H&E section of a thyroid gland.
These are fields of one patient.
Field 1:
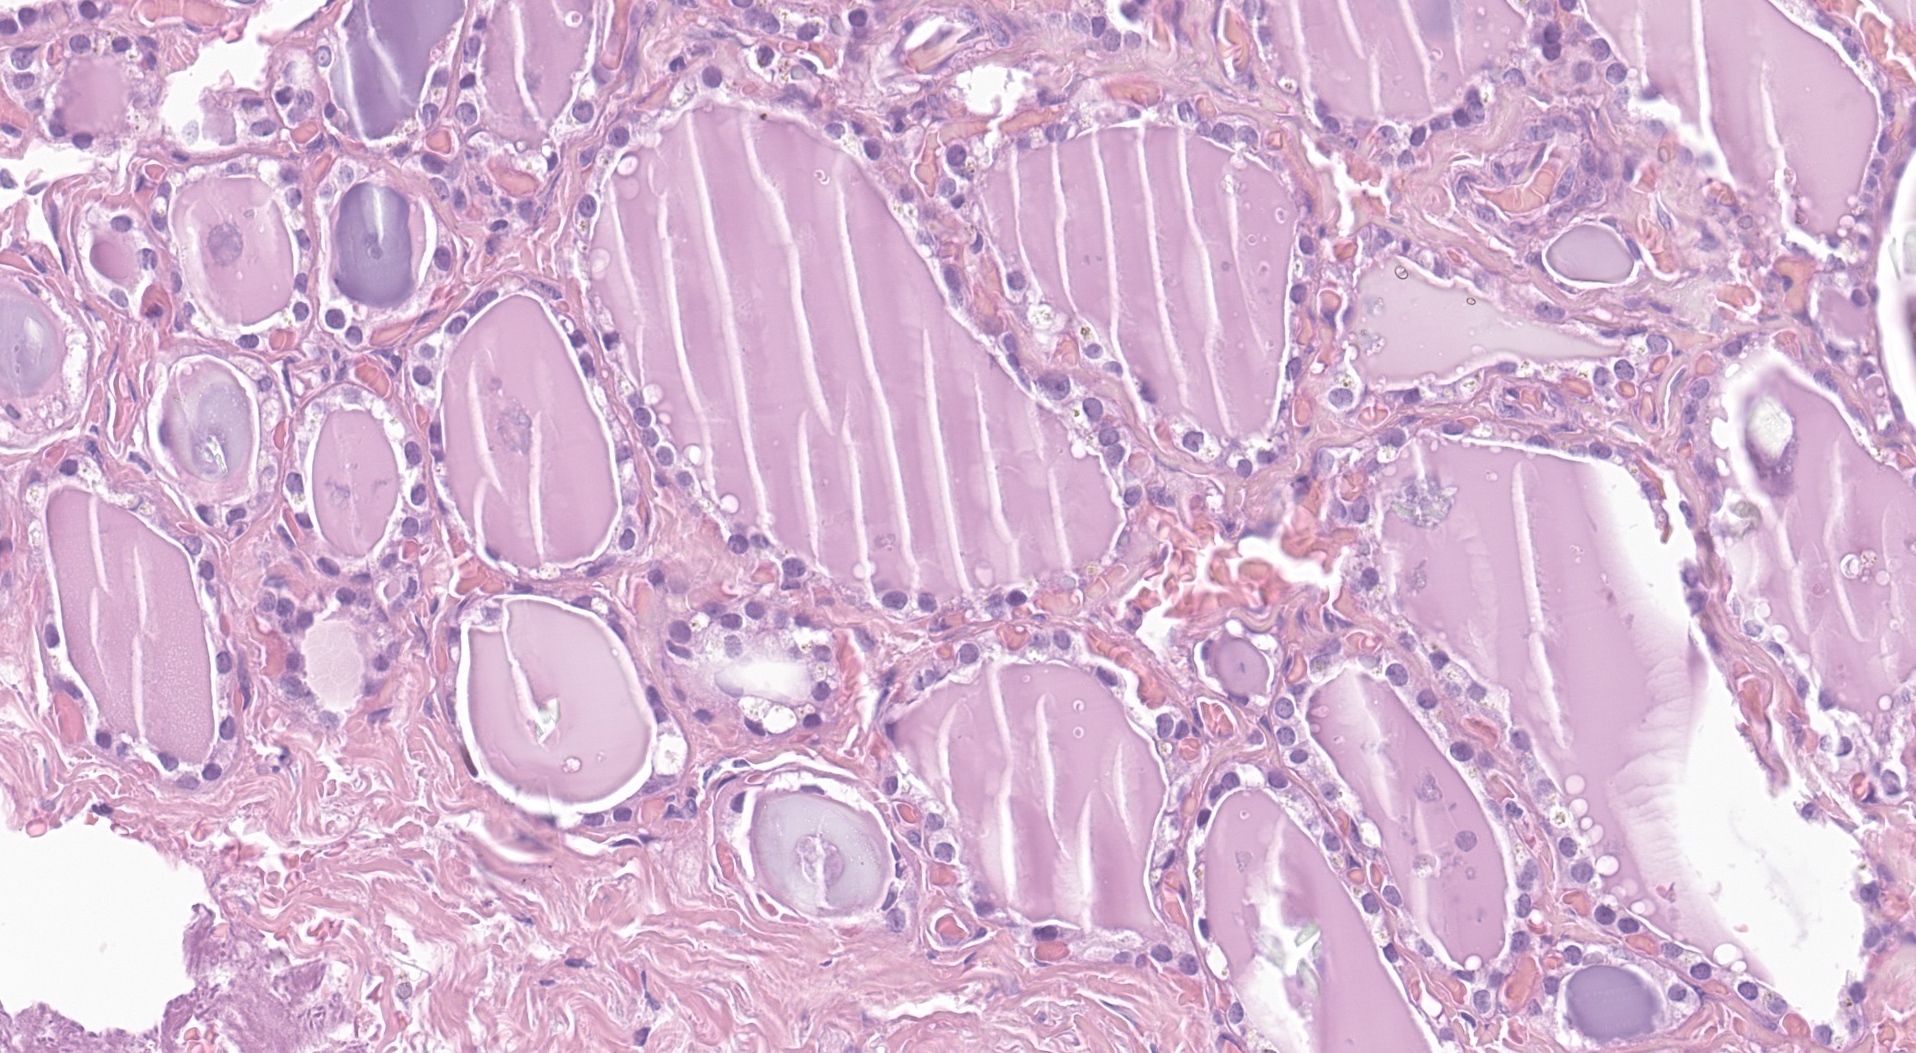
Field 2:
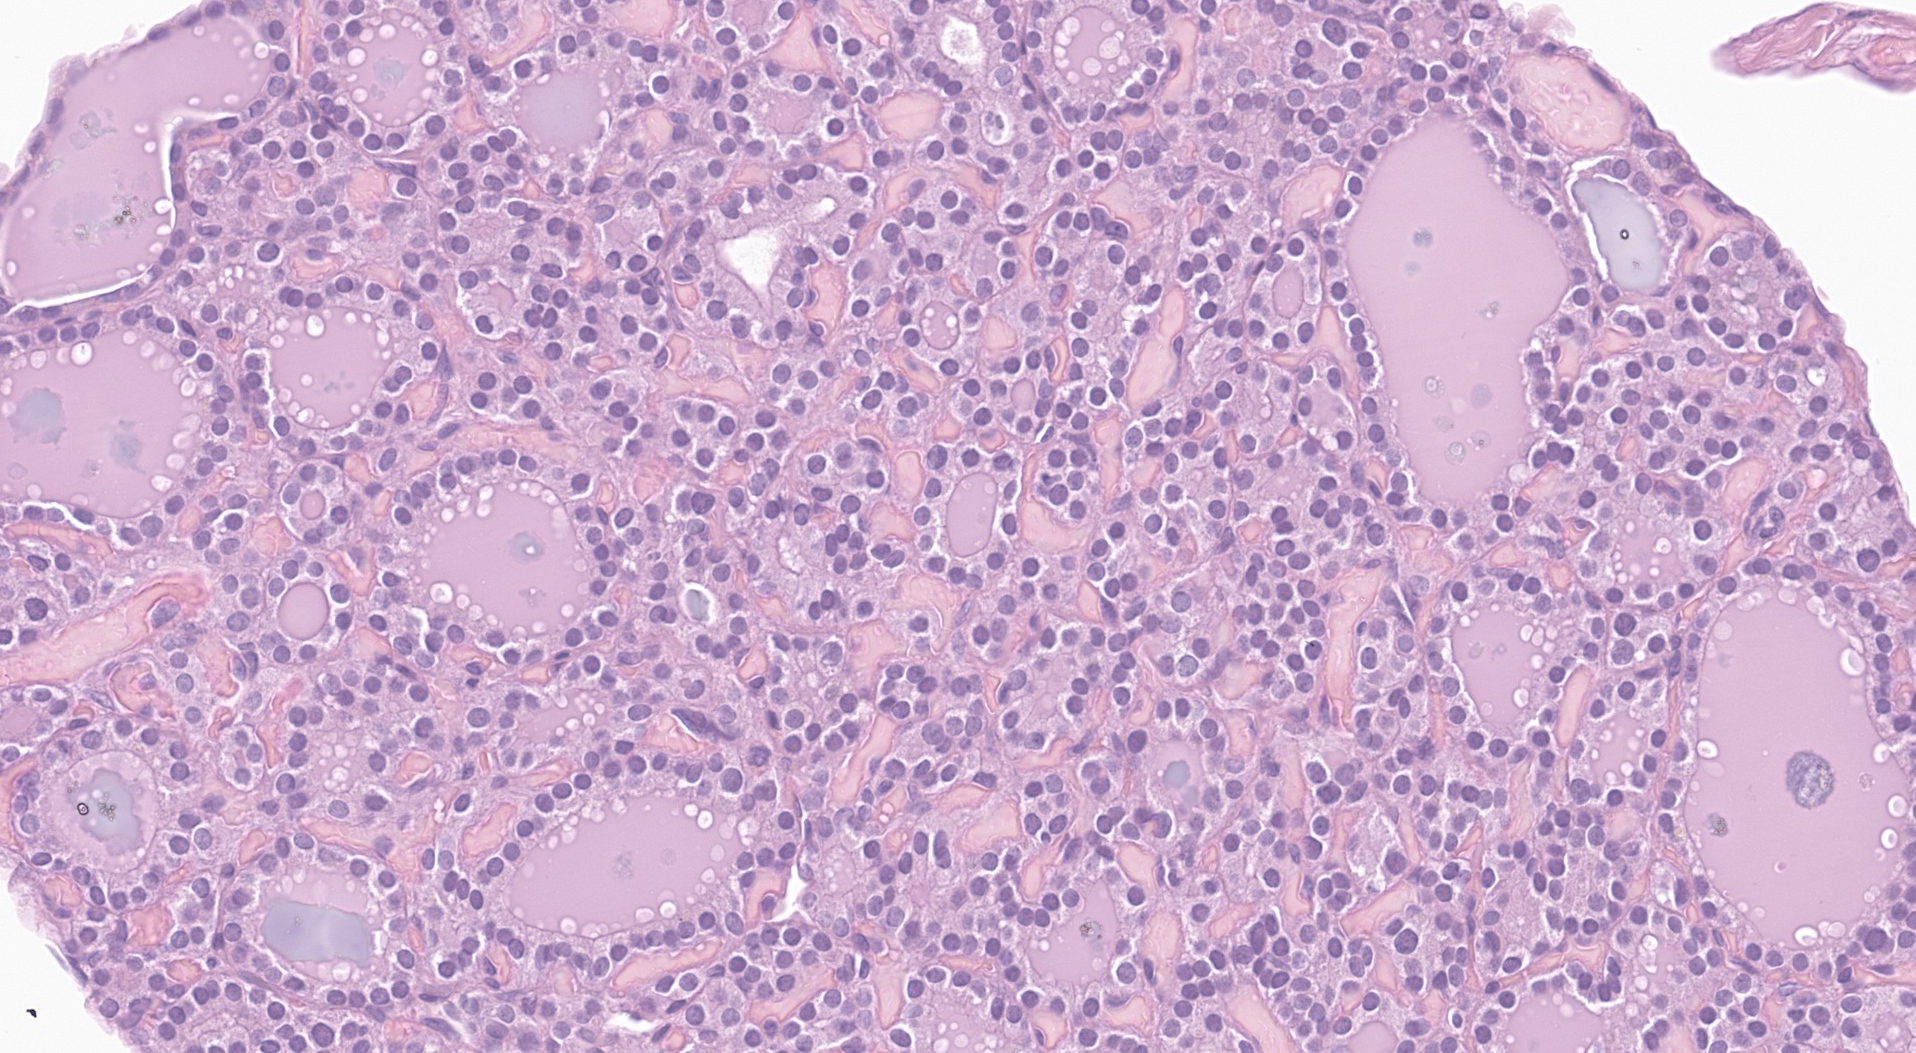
Features of papillary thyroid carcinoma are not seen.